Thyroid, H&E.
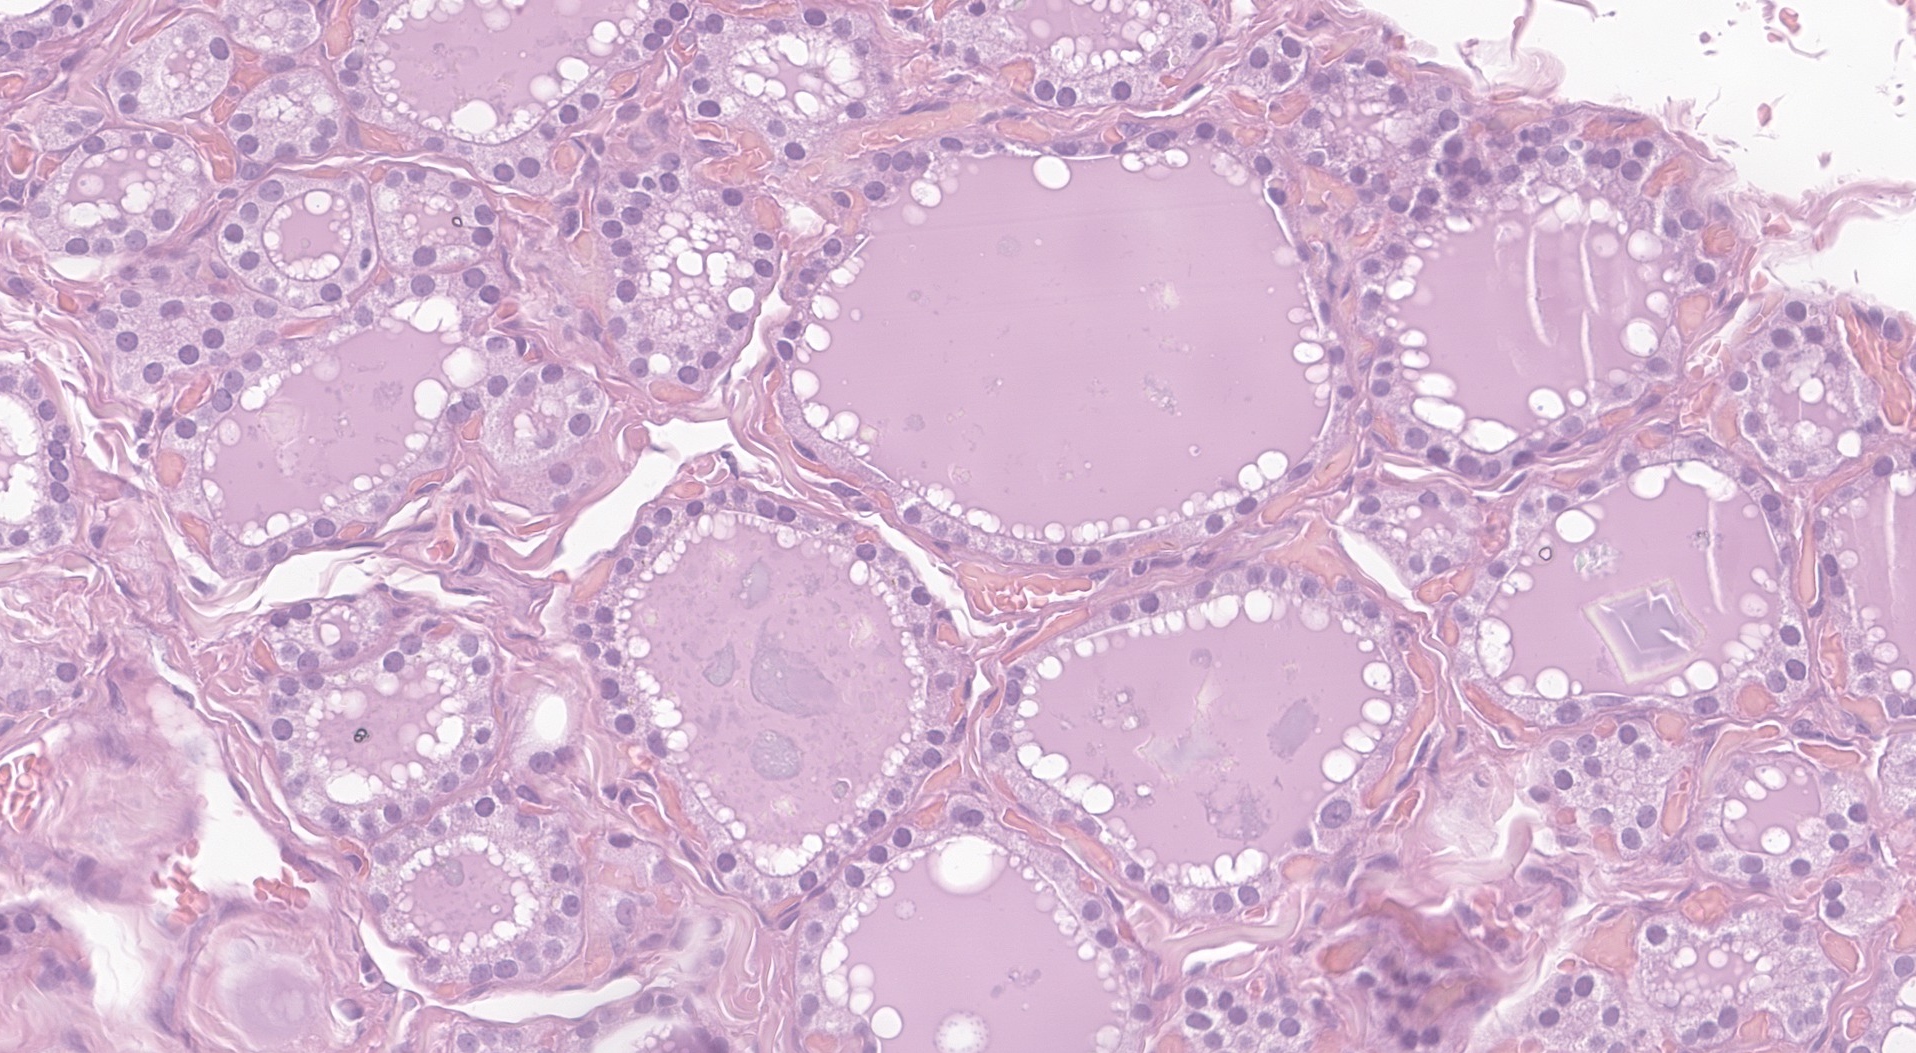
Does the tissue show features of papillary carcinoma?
No. This thyroid tissue does not look like papillary carcinoma.